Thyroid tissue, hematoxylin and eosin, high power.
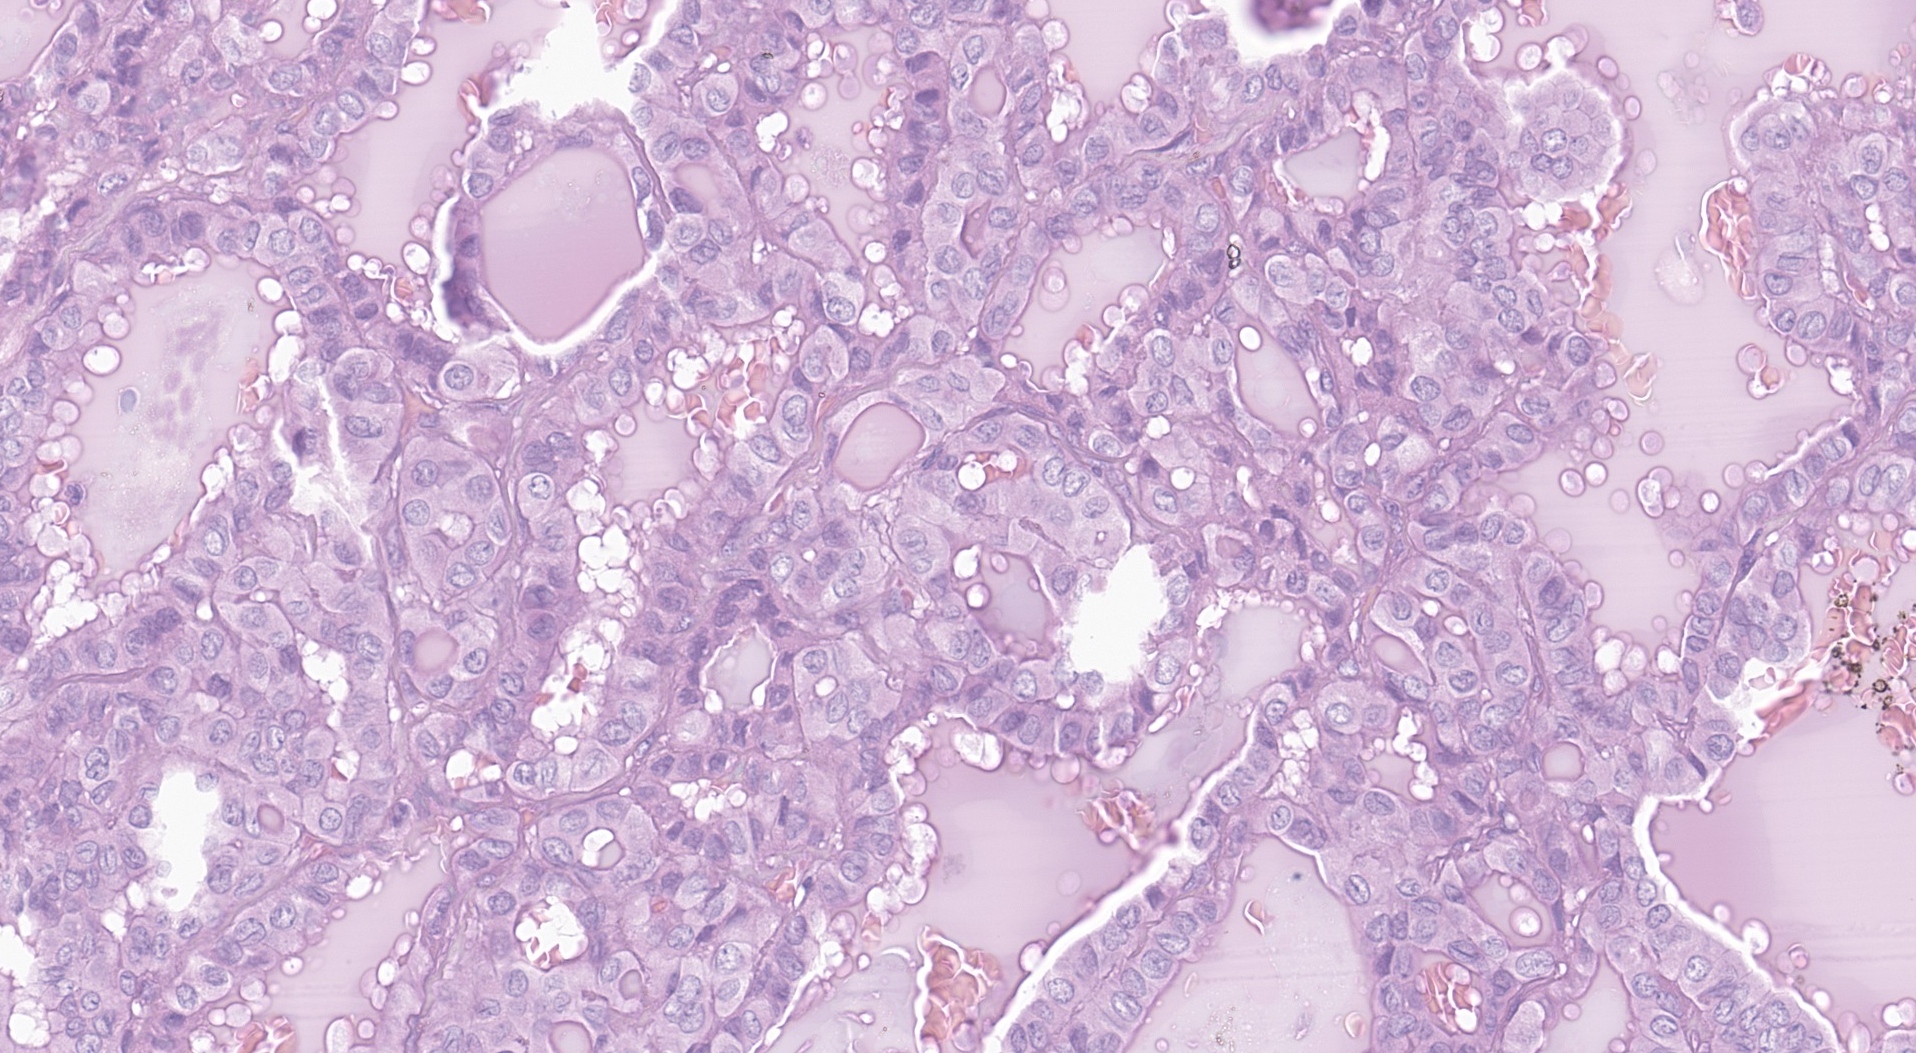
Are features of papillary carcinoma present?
Yes. The findings are consistent with papillary carcinoma of the thyroid.